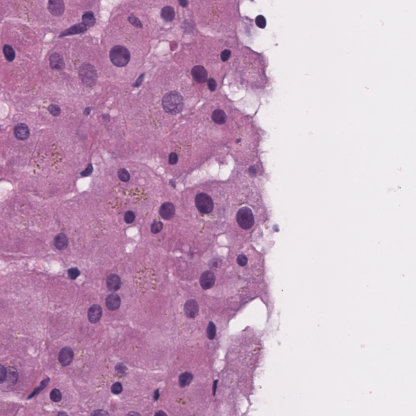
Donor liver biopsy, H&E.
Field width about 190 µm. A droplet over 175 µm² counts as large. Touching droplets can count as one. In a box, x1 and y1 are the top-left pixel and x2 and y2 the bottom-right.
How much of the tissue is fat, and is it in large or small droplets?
Under 0.5%.
Only small droplets, 3 in all.